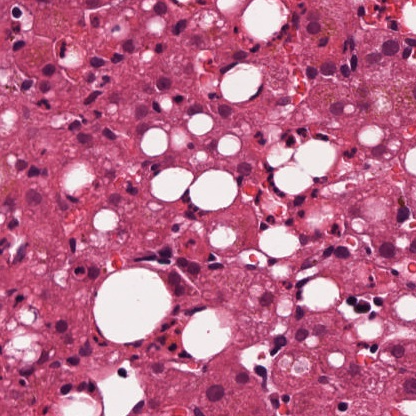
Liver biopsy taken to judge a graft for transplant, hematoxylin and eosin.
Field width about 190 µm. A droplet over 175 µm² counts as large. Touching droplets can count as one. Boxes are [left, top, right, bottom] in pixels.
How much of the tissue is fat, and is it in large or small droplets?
About 13%.
A mix of large and small droplets: 8 large droplets (about 8% of the tissue) and about 35 small droplets.
The large droplets:
[92, 269, 170, 341]
[151, 169, 235, 209]
[181, 312, 230, 358]
[220, 65, 261, 103]
[243, 0, 281, 42]
[258, 229, 298, 259]
[296, 141, 335, 176]
[303, 280, 337, 311]